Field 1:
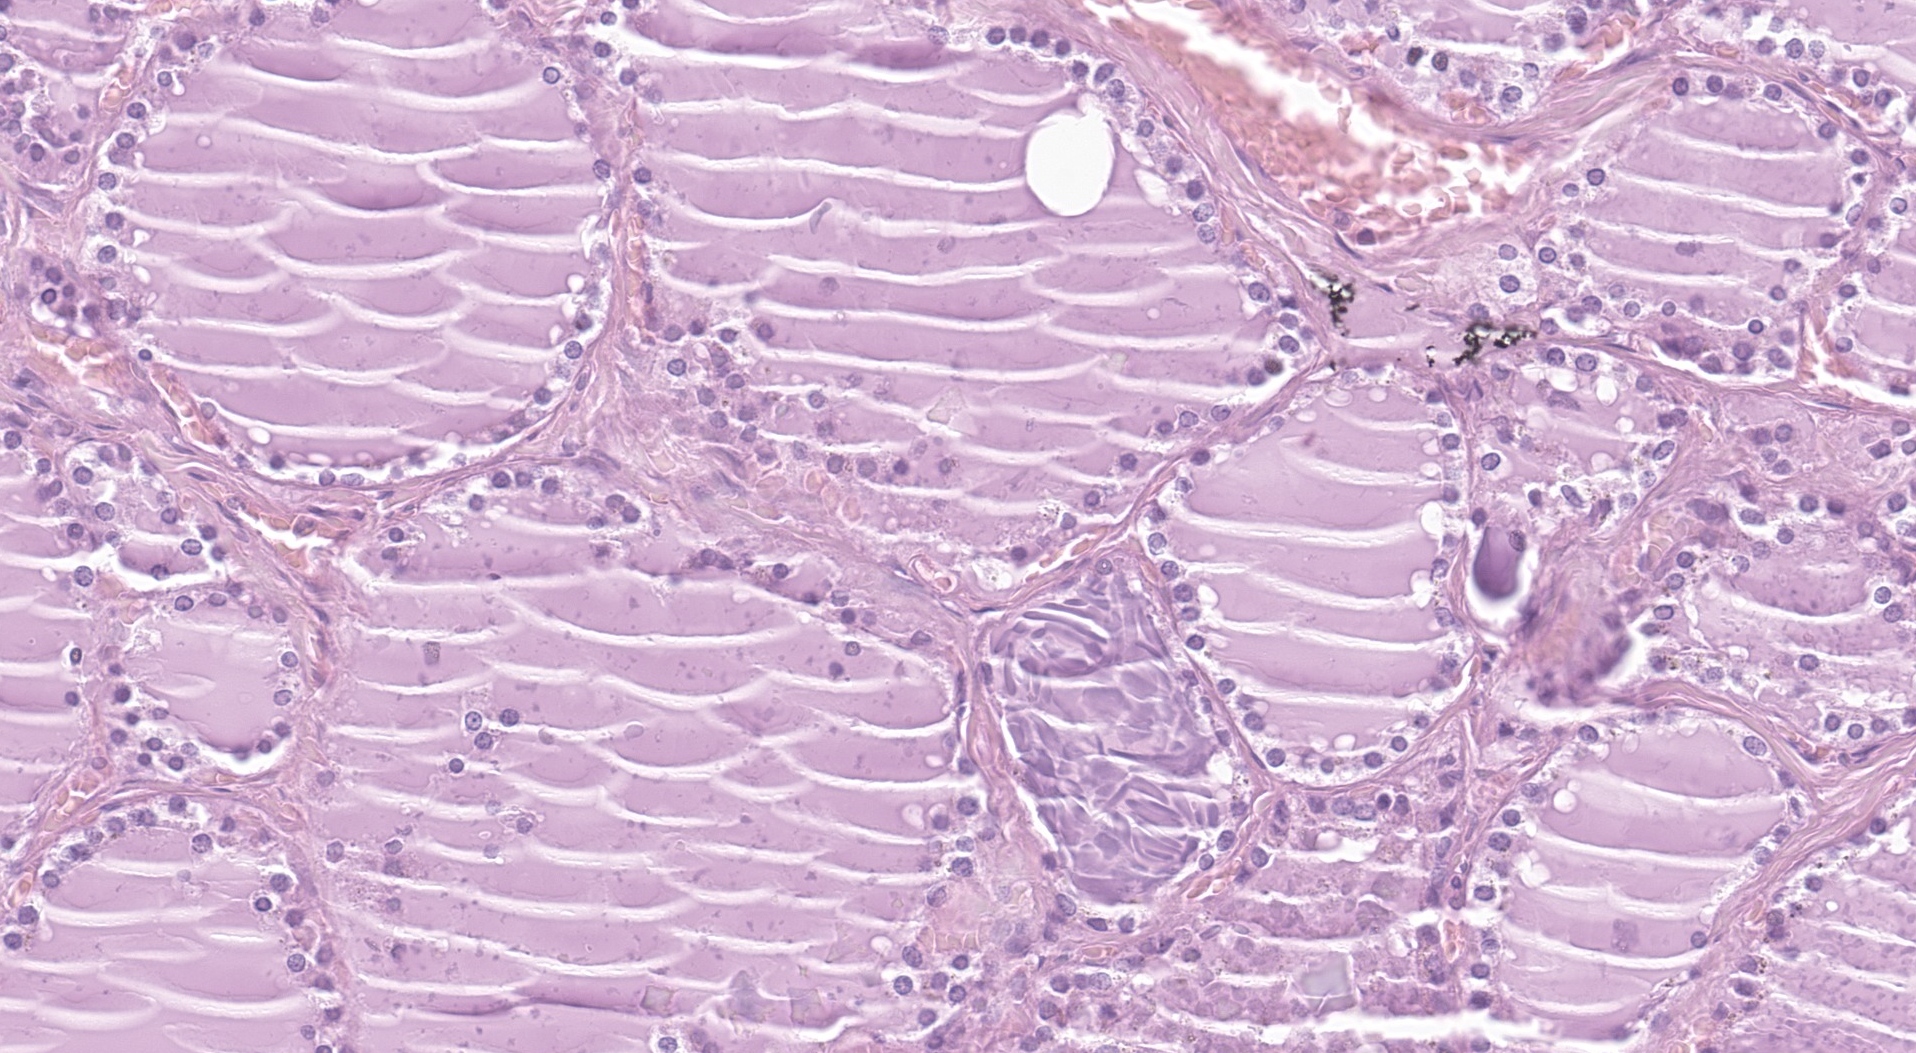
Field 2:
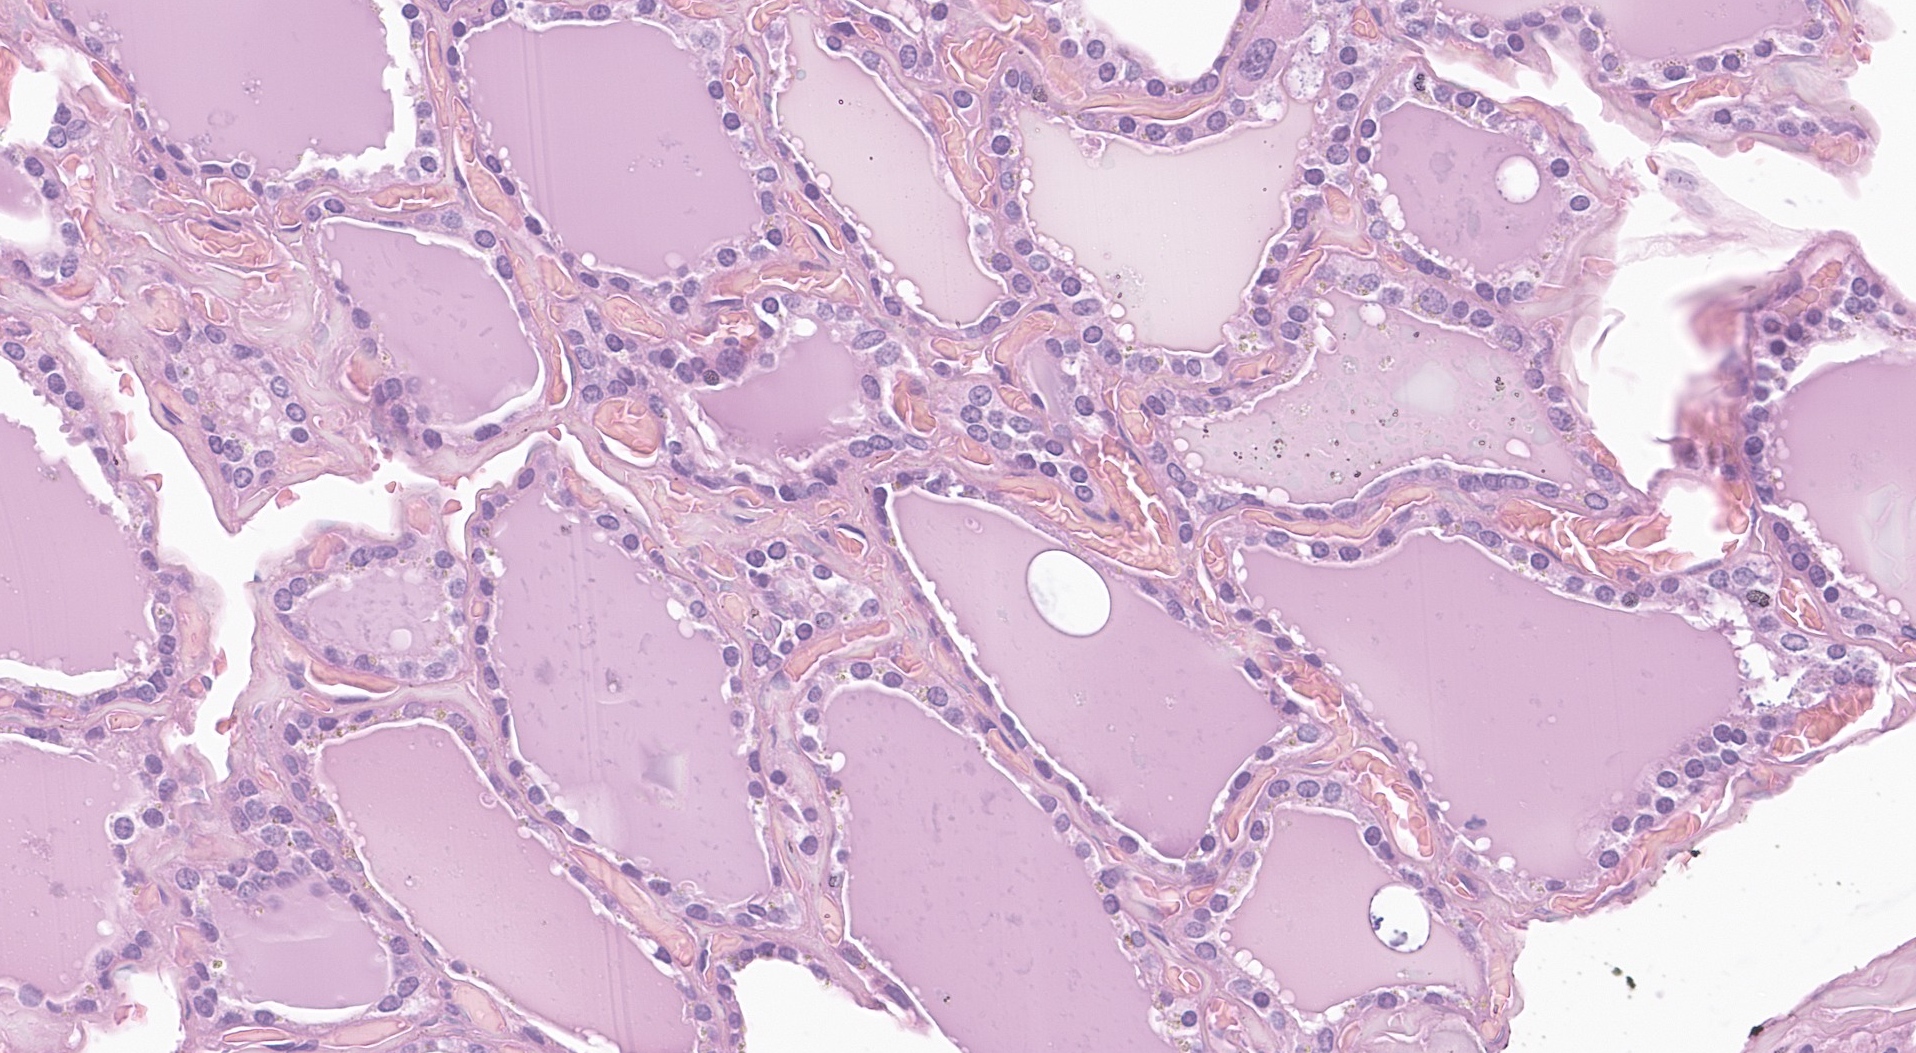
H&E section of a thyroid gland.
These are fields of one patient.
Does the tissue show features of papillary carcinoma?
No. There are no features of papillary thyroid carcinoma.